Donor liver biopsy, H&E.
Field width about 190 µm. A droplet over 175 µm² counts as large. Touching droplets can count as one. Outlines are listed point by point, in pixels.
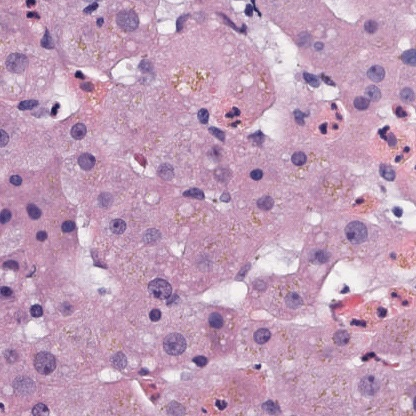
Steatosis: about 1% of the tissue area
Pattern: only small droplets
Droplets: about 20 small fat droplets